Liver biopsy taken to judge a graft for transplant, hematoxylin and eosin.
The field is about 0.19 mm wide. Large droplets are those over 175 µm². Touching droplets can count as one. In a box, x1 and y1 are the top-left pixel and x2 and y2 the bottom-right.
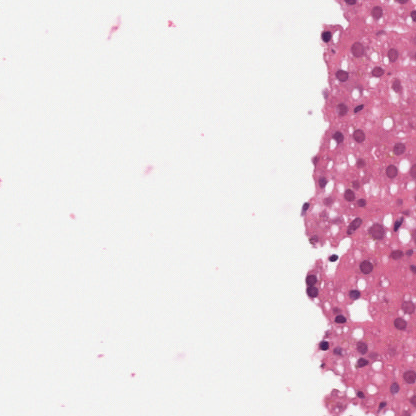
Fat droplets take up about 4% of the tissue in this field, only small droplets, about 35 in all.